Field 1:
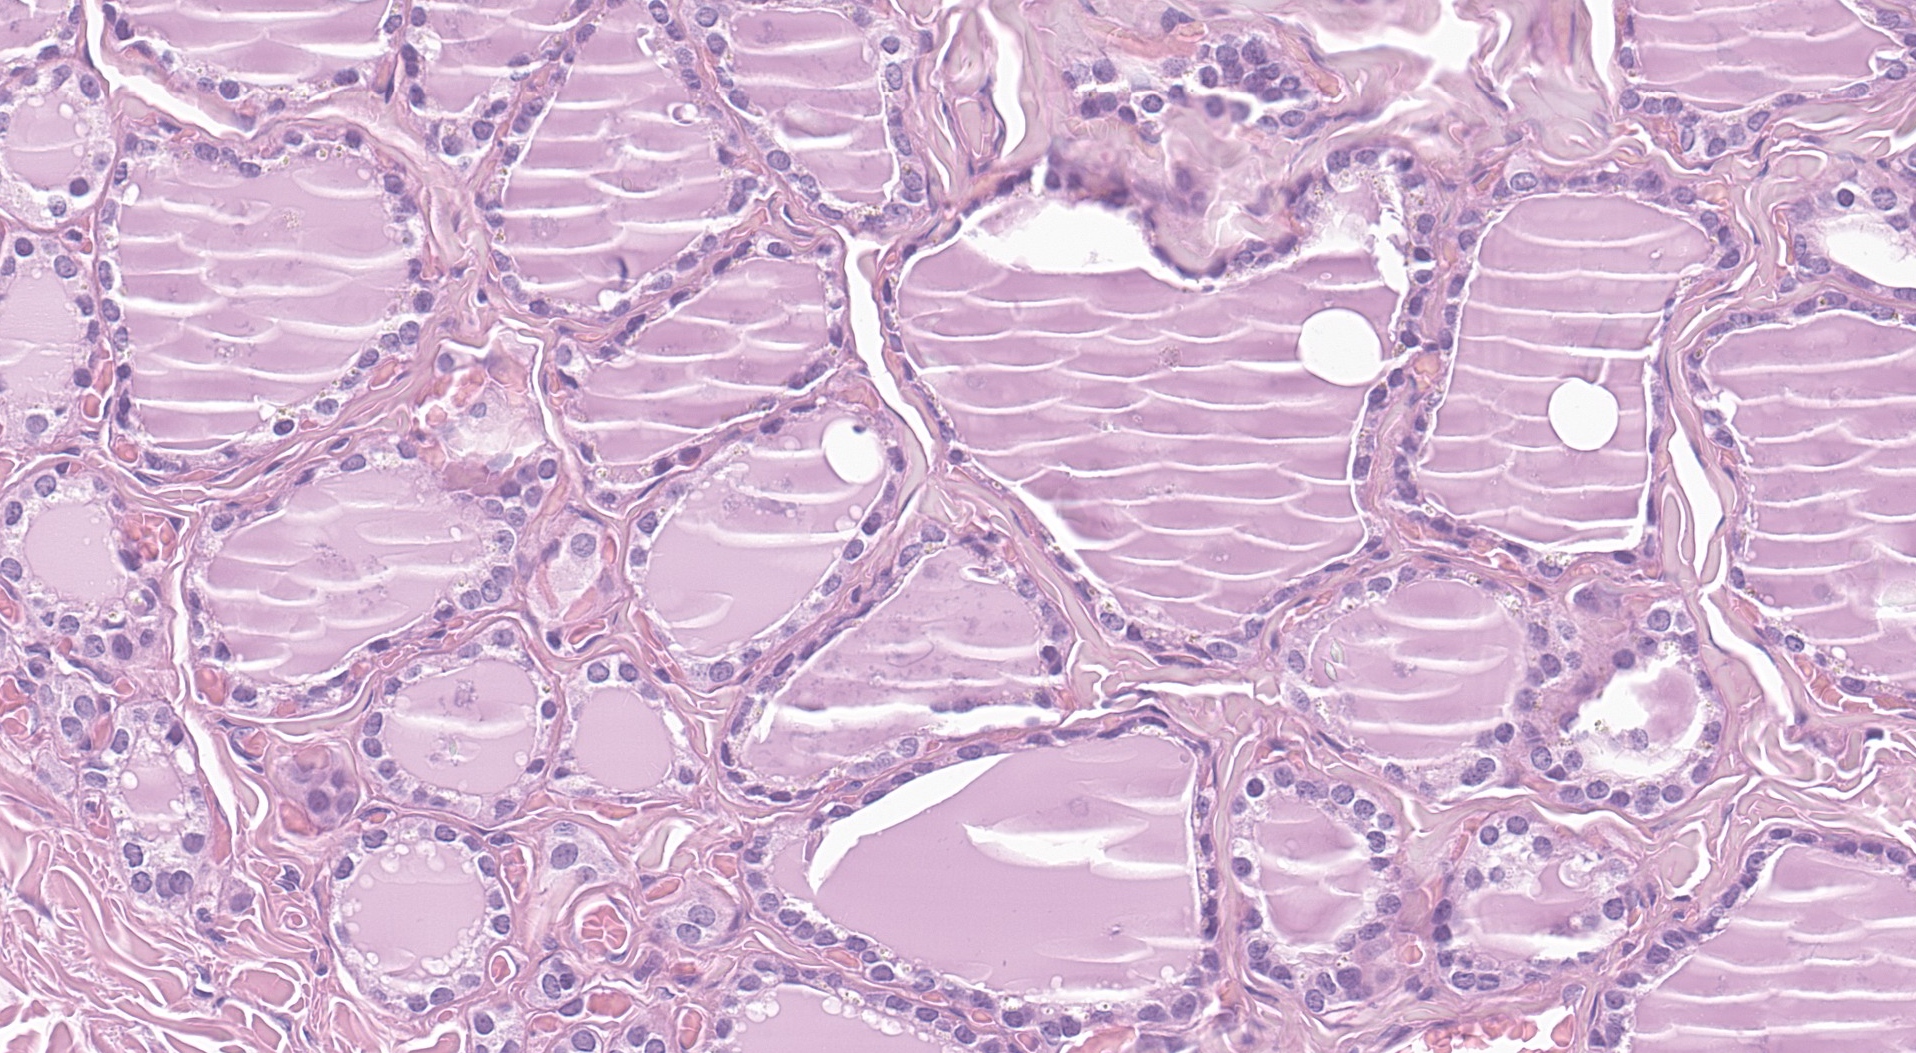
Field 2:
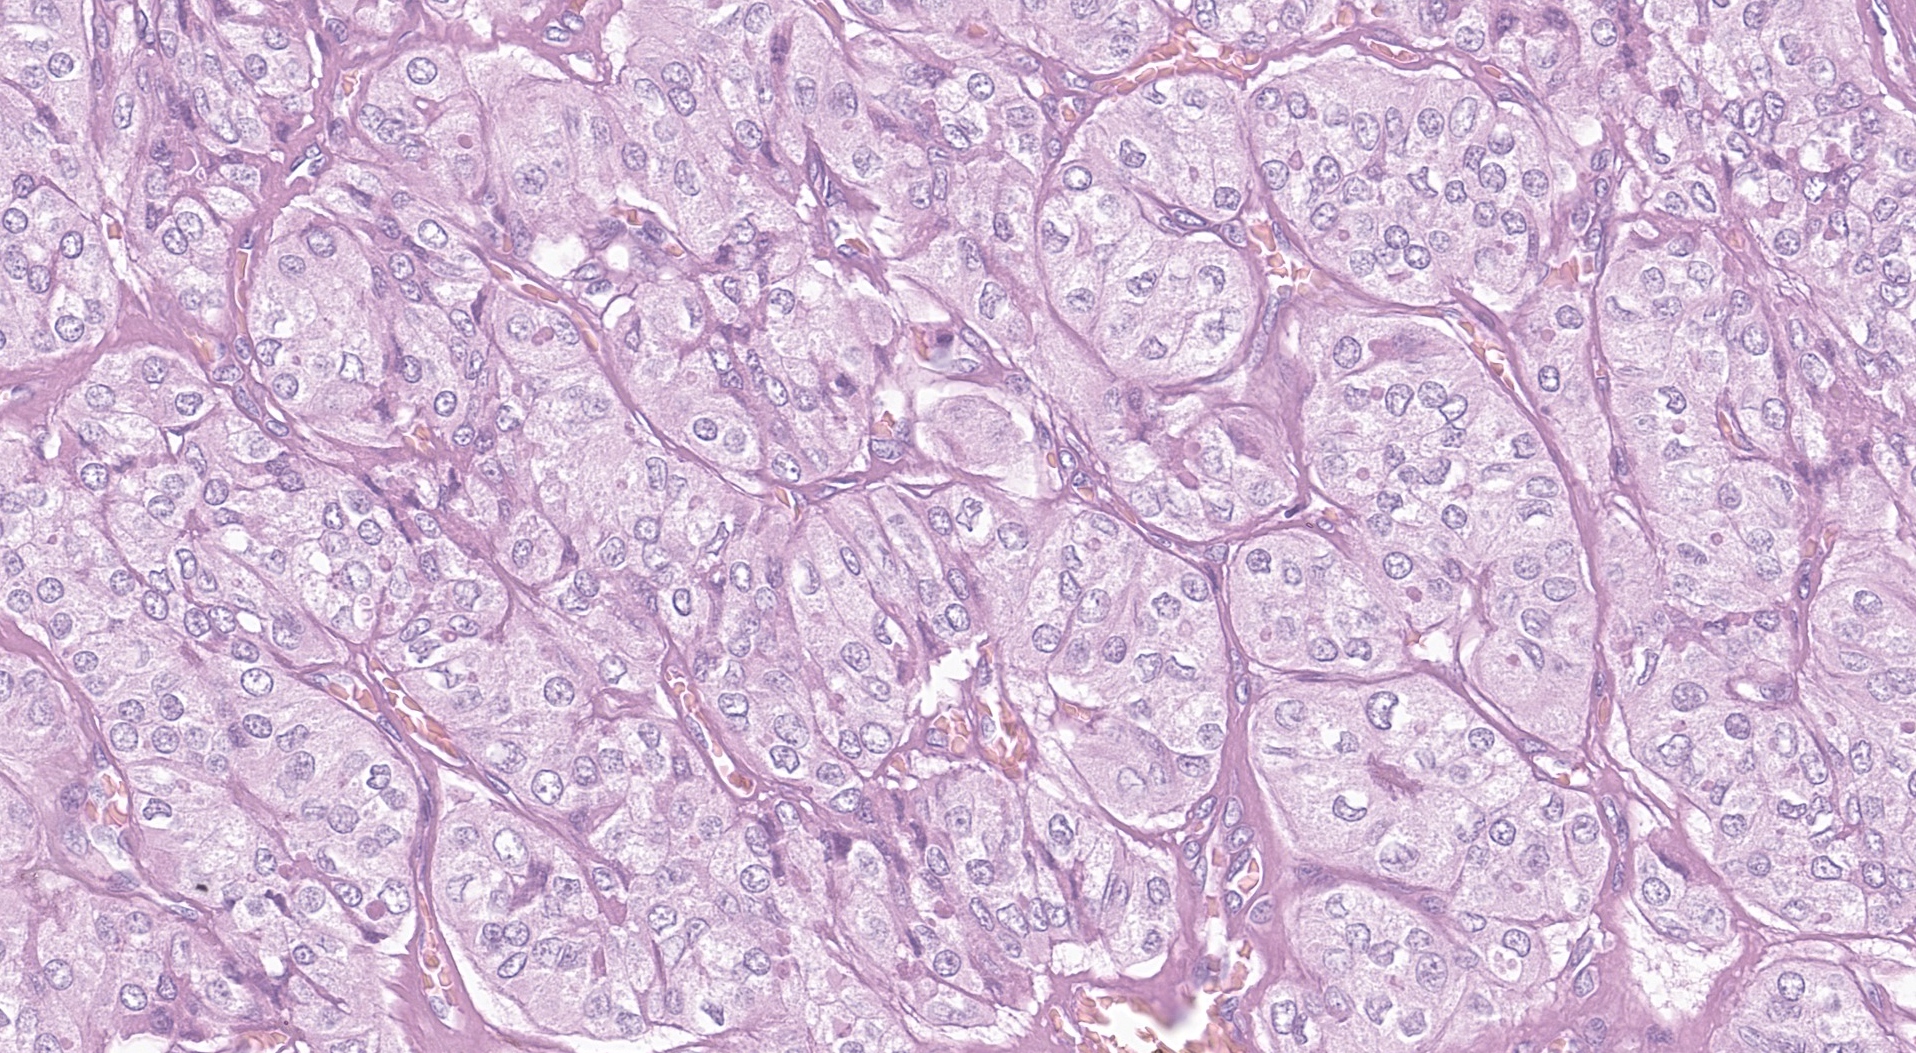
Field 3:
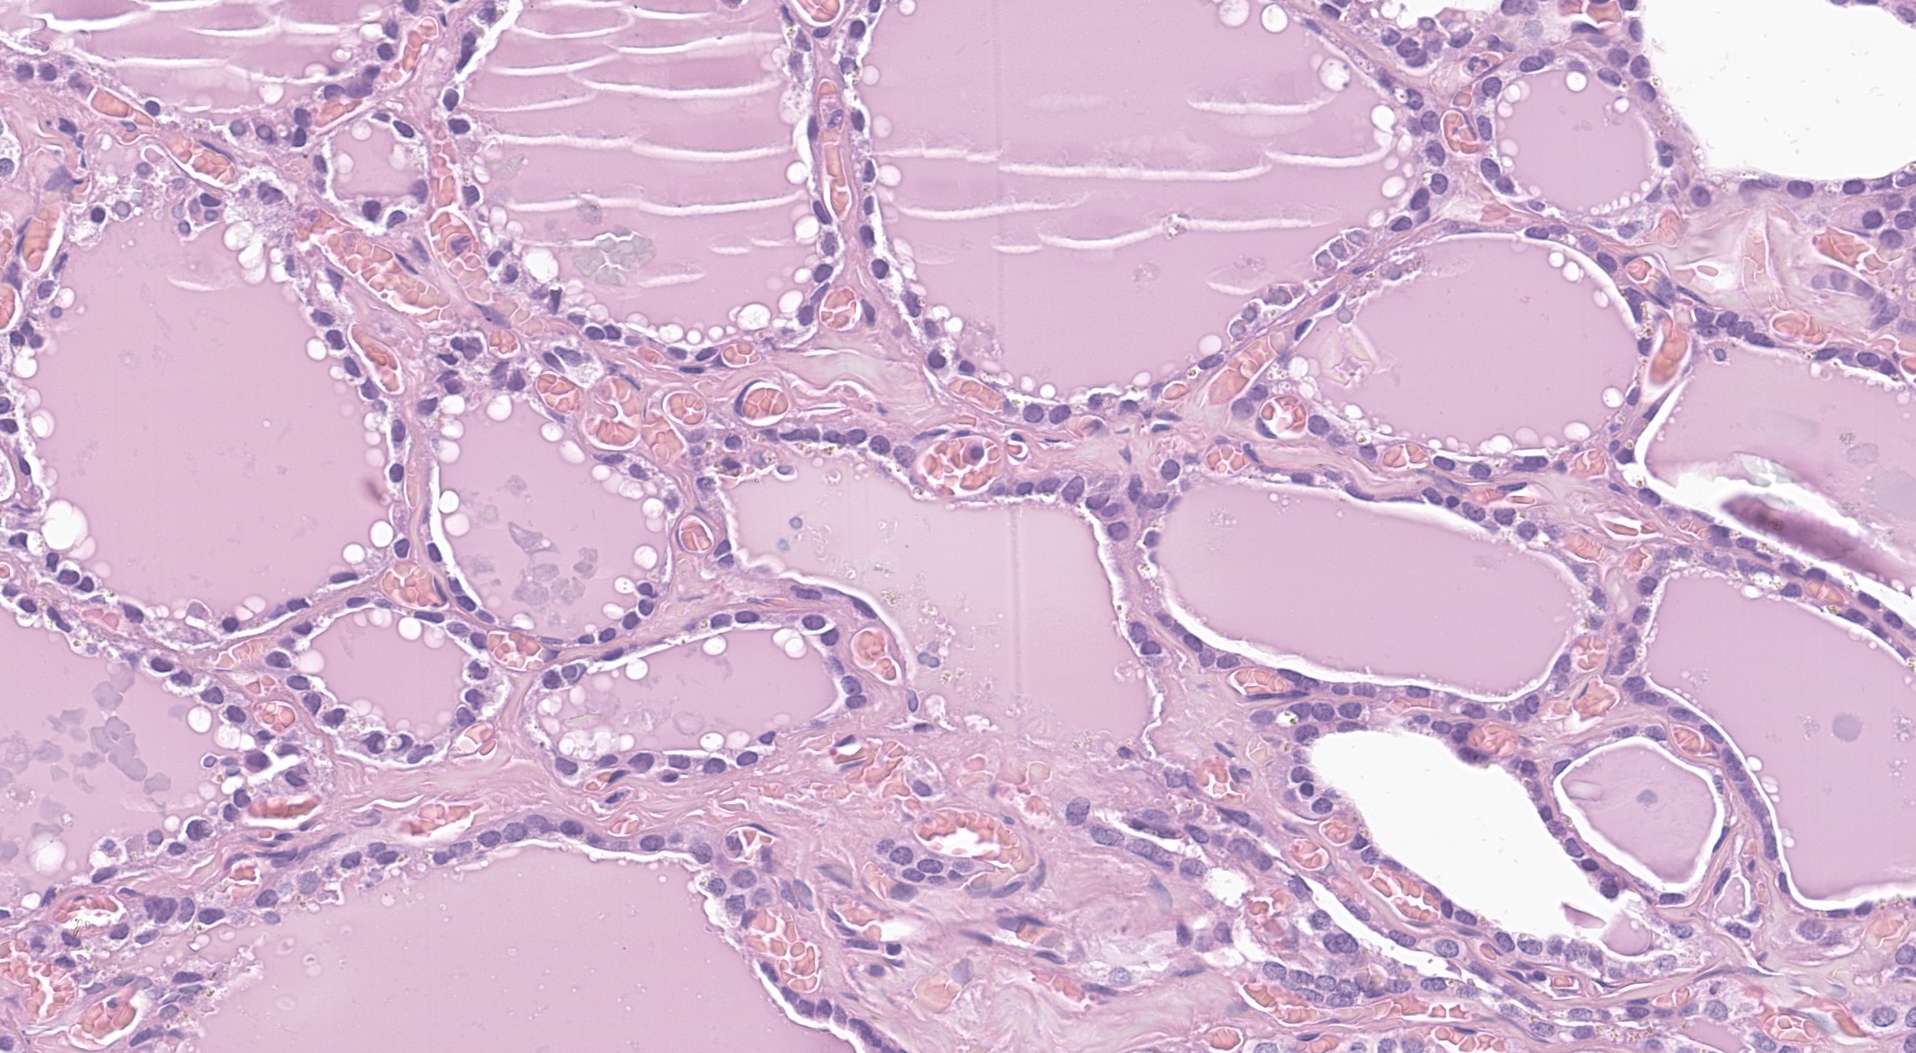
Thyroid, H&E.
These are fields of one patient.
Field 1: no features of papillary thyroid carcinoma.
Field 2: features of papillary thyroid carcinoma.
Field 3: no features of papillary thyroid carcinoma.